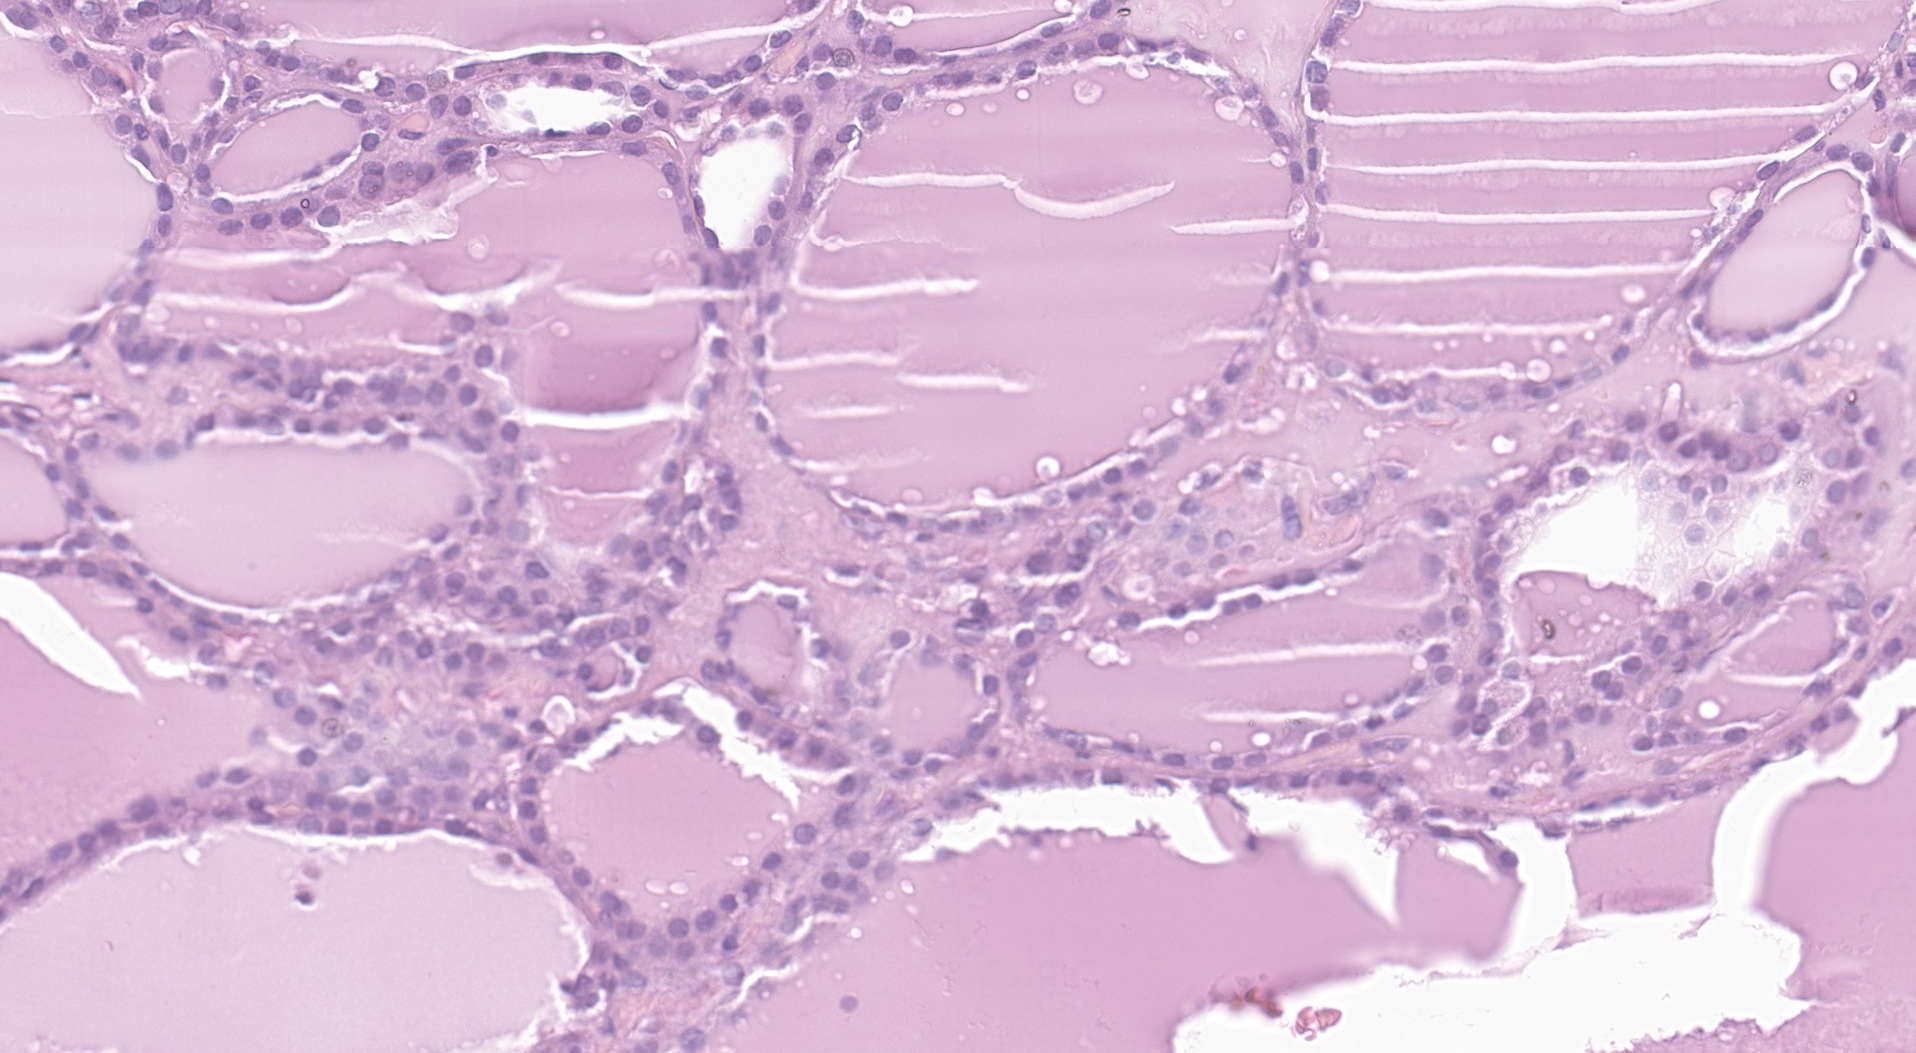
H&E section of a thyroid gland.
Microscopy: thyroid tissue without features of papillary carcinoma.